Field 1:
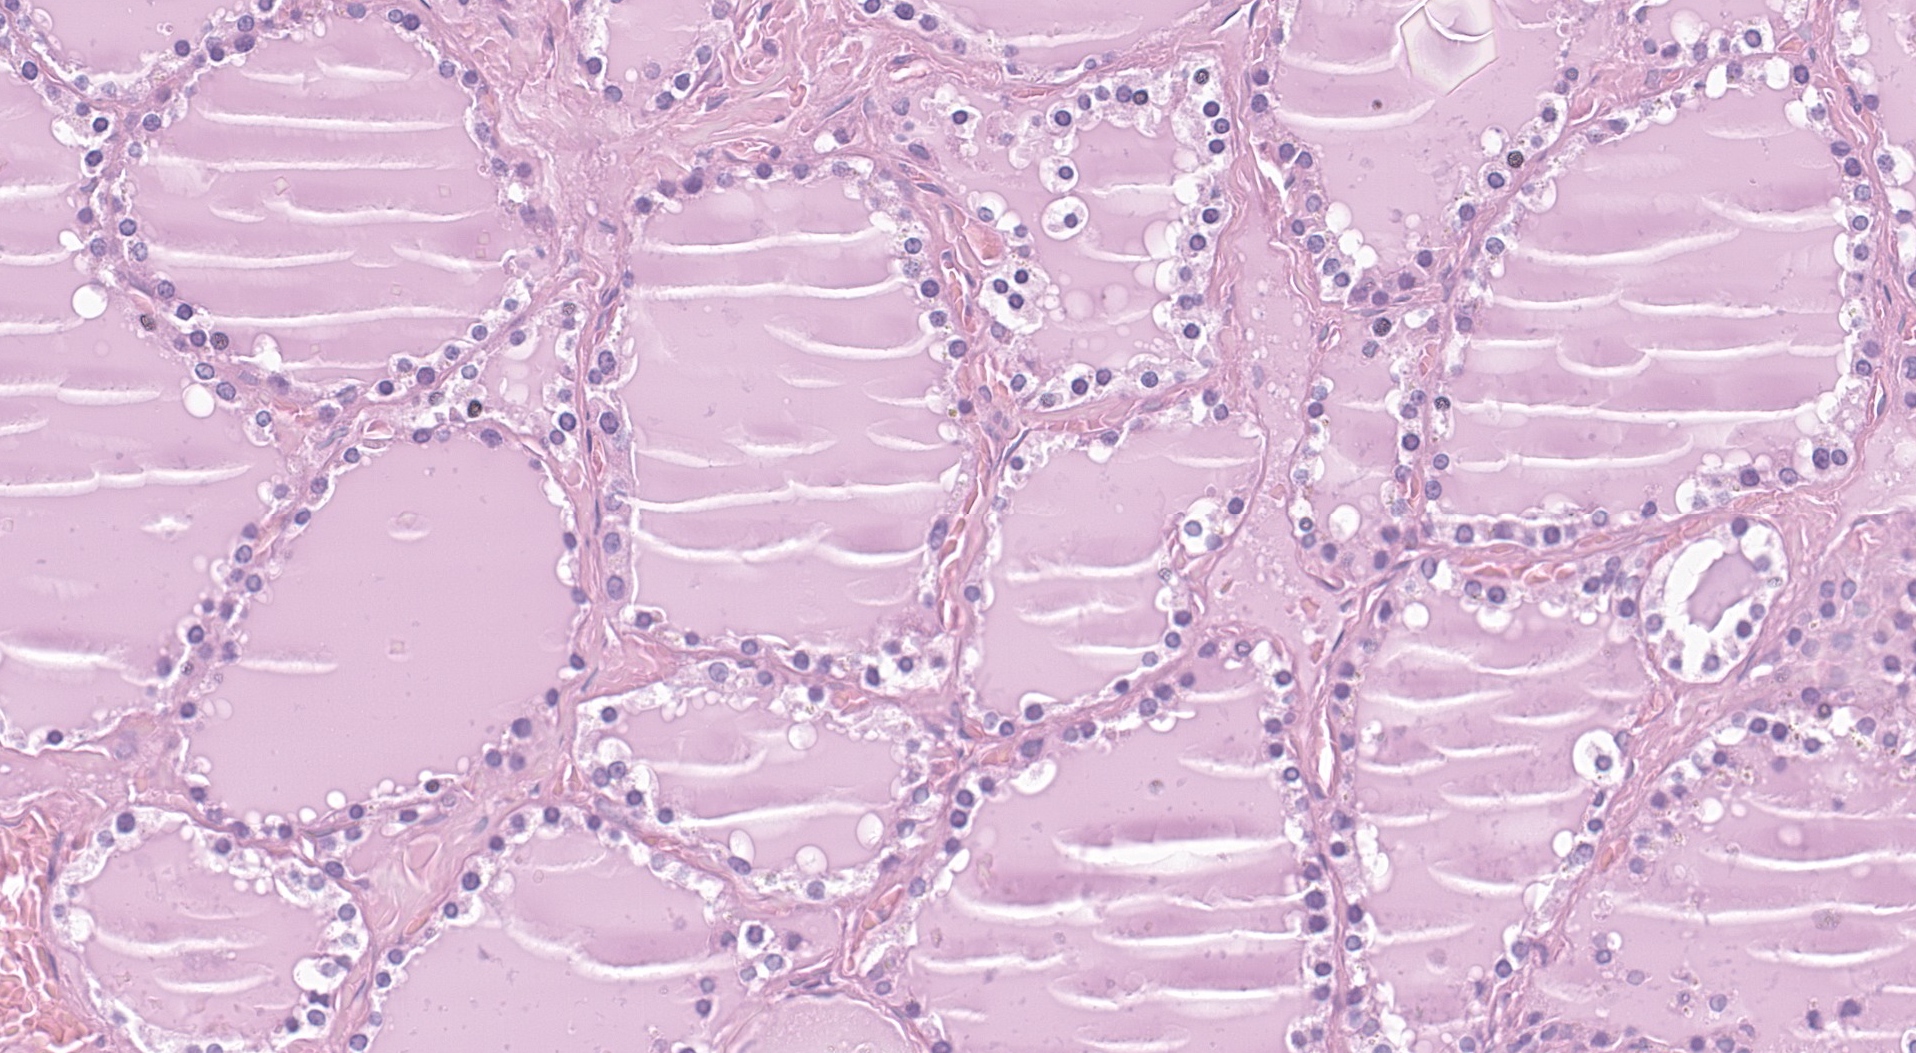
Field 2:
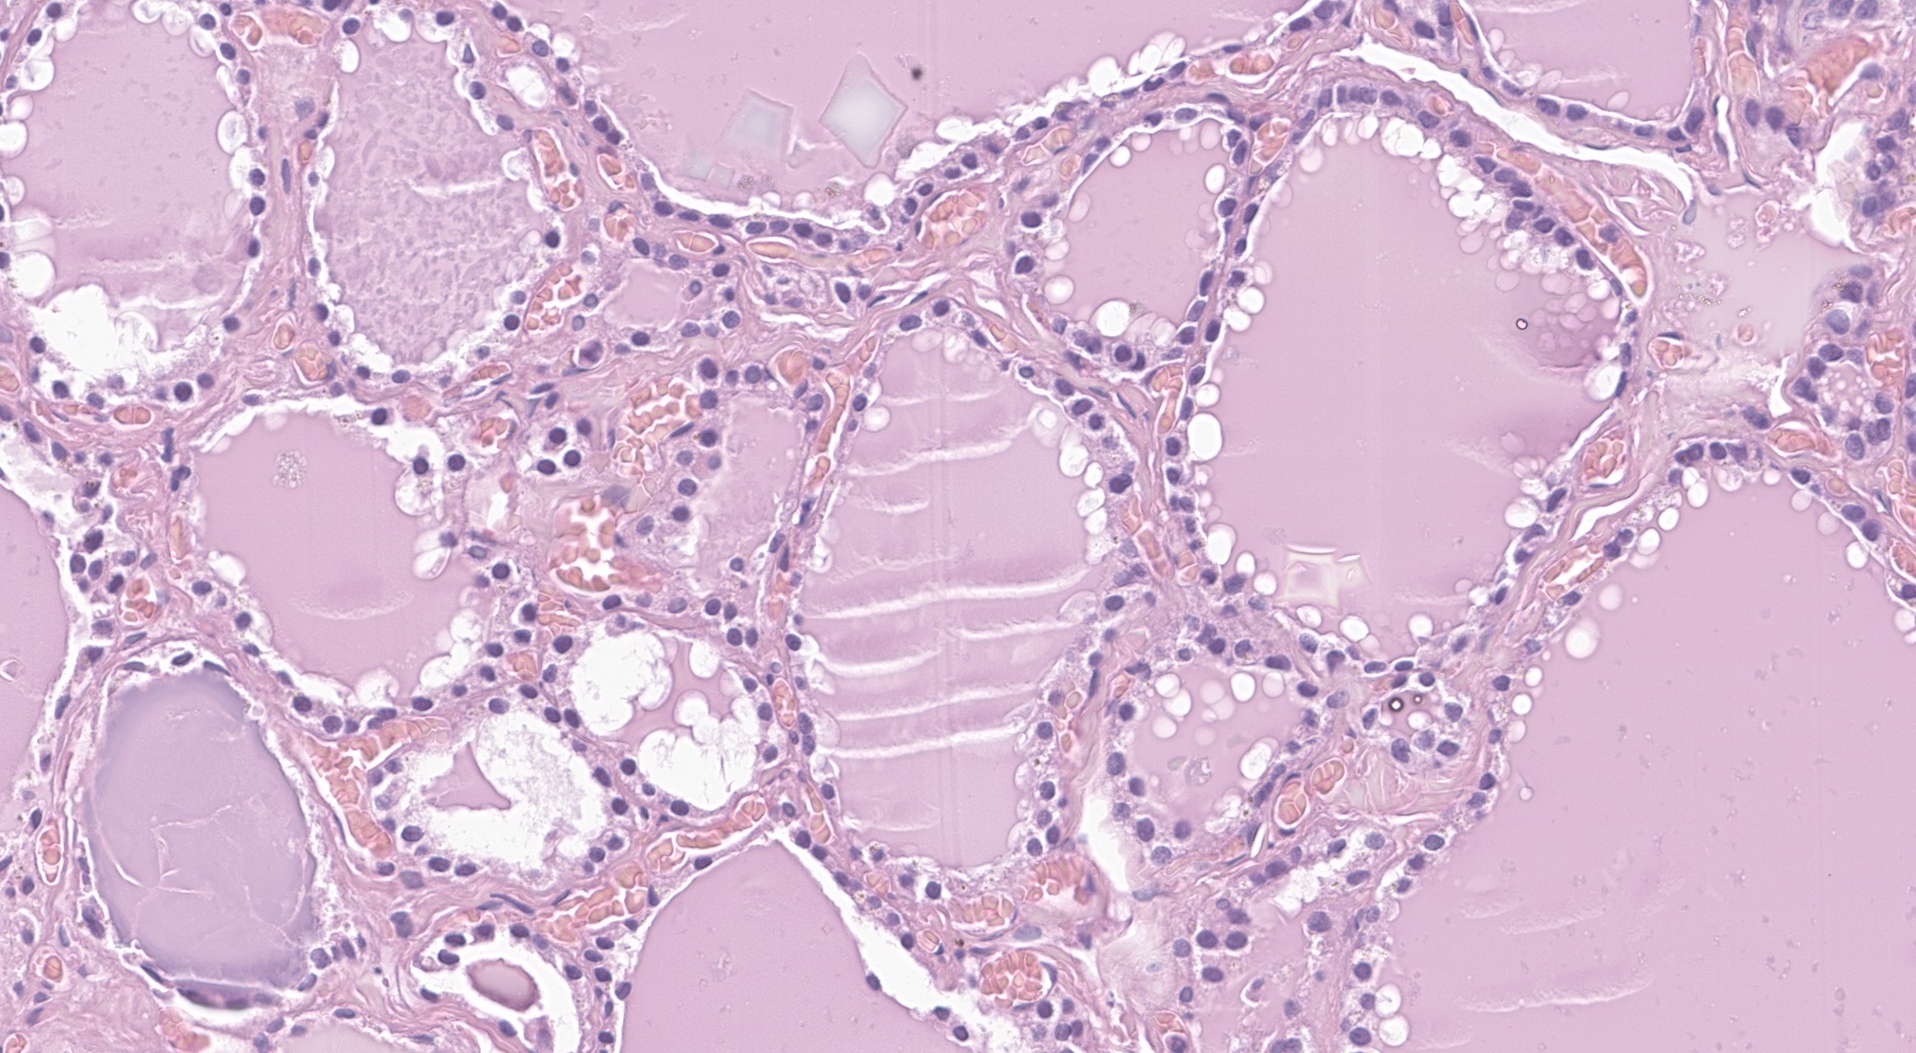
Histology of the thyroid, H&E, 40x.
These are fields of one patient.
Field 1: no features of papillary thyroid carcinoma.
Field 2: no features of papillary thyroid carcinoma.